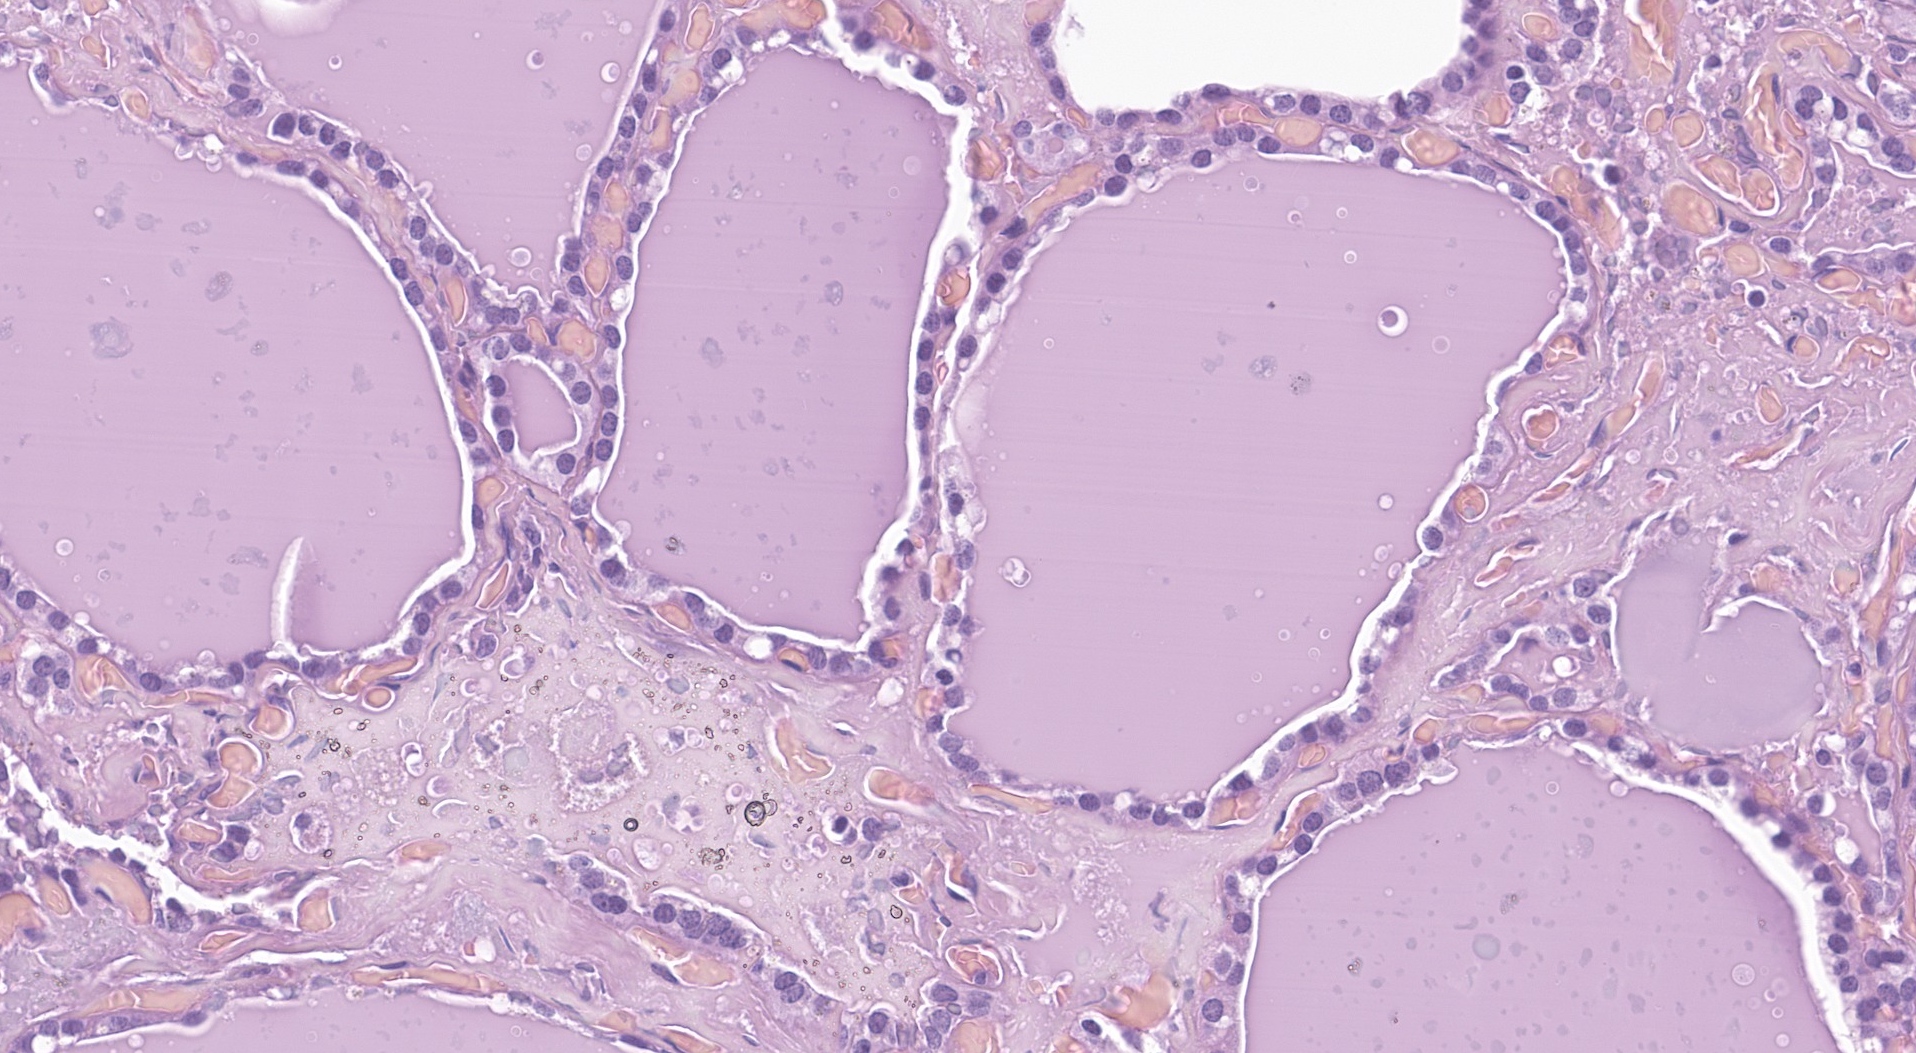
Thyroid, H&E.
Findings: no features of papillary thyroid carcinoma.